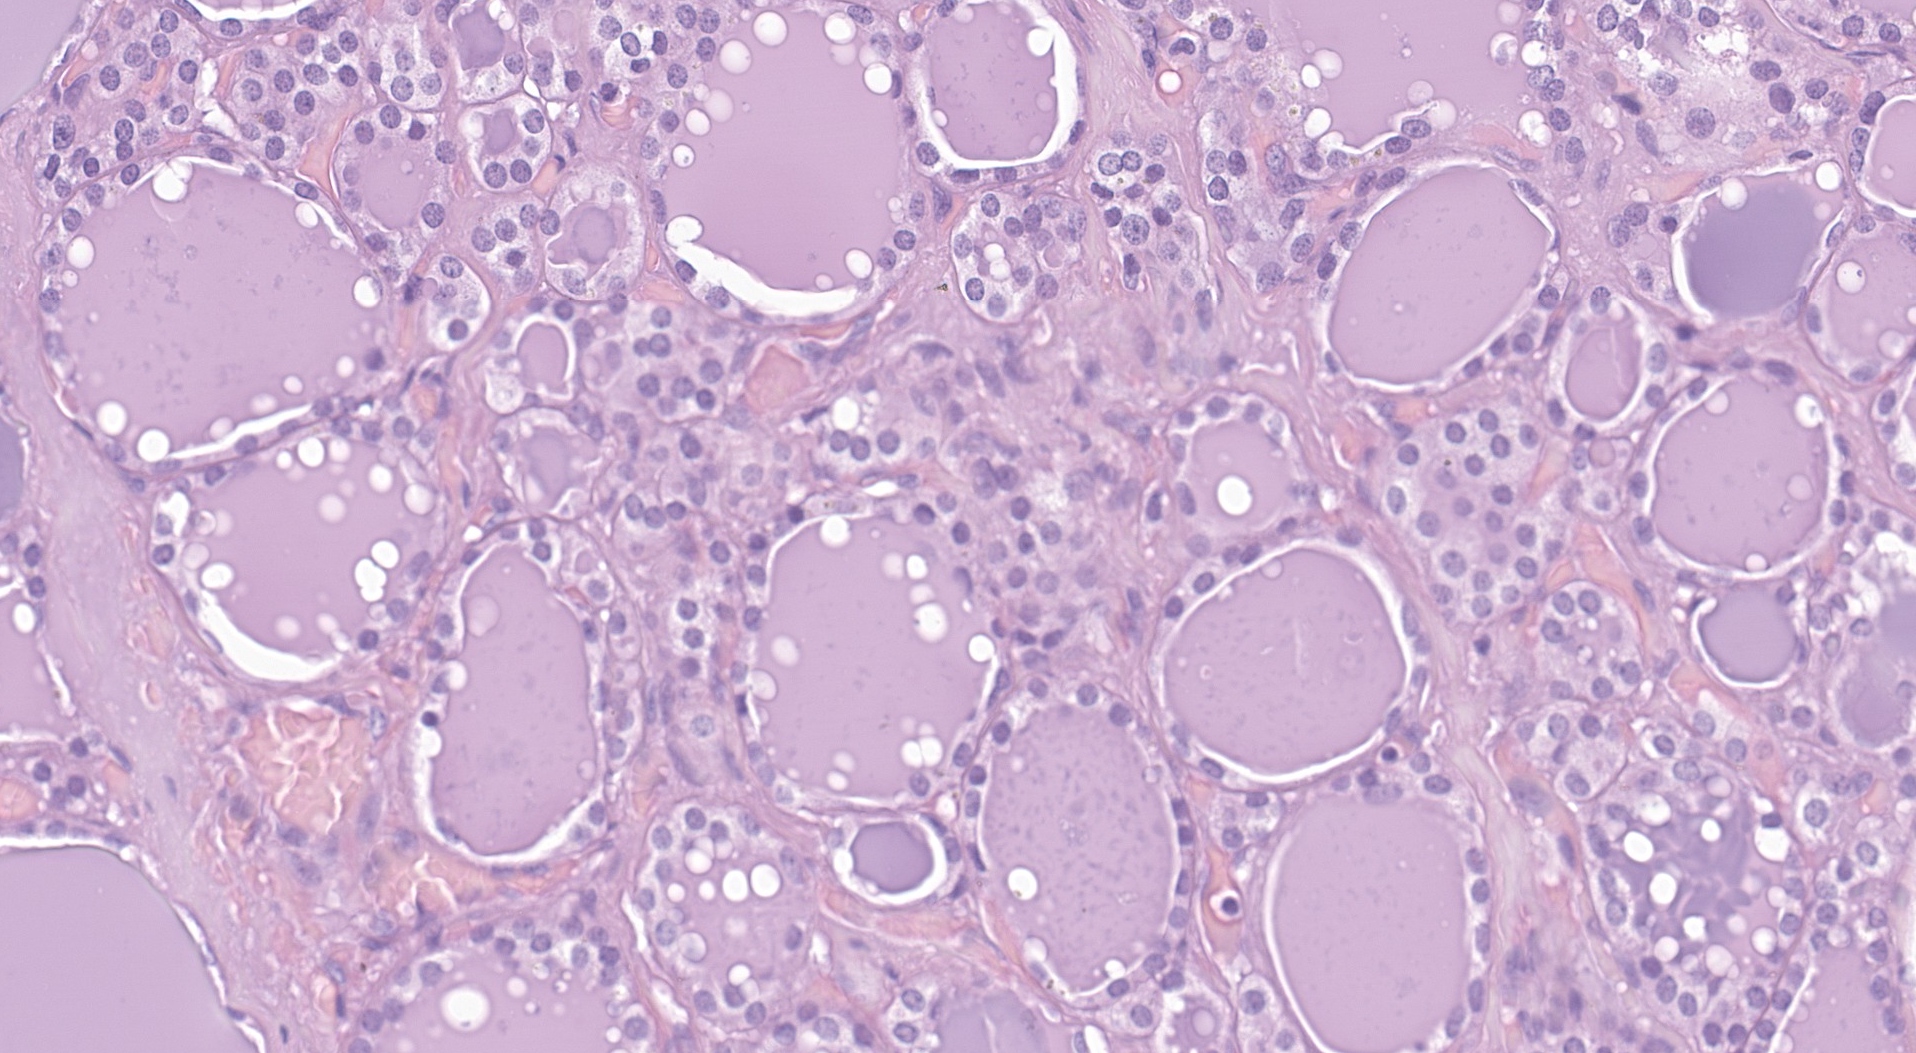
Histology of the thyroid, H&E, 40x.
Features of papillary thyroid carcinoma are not seen.